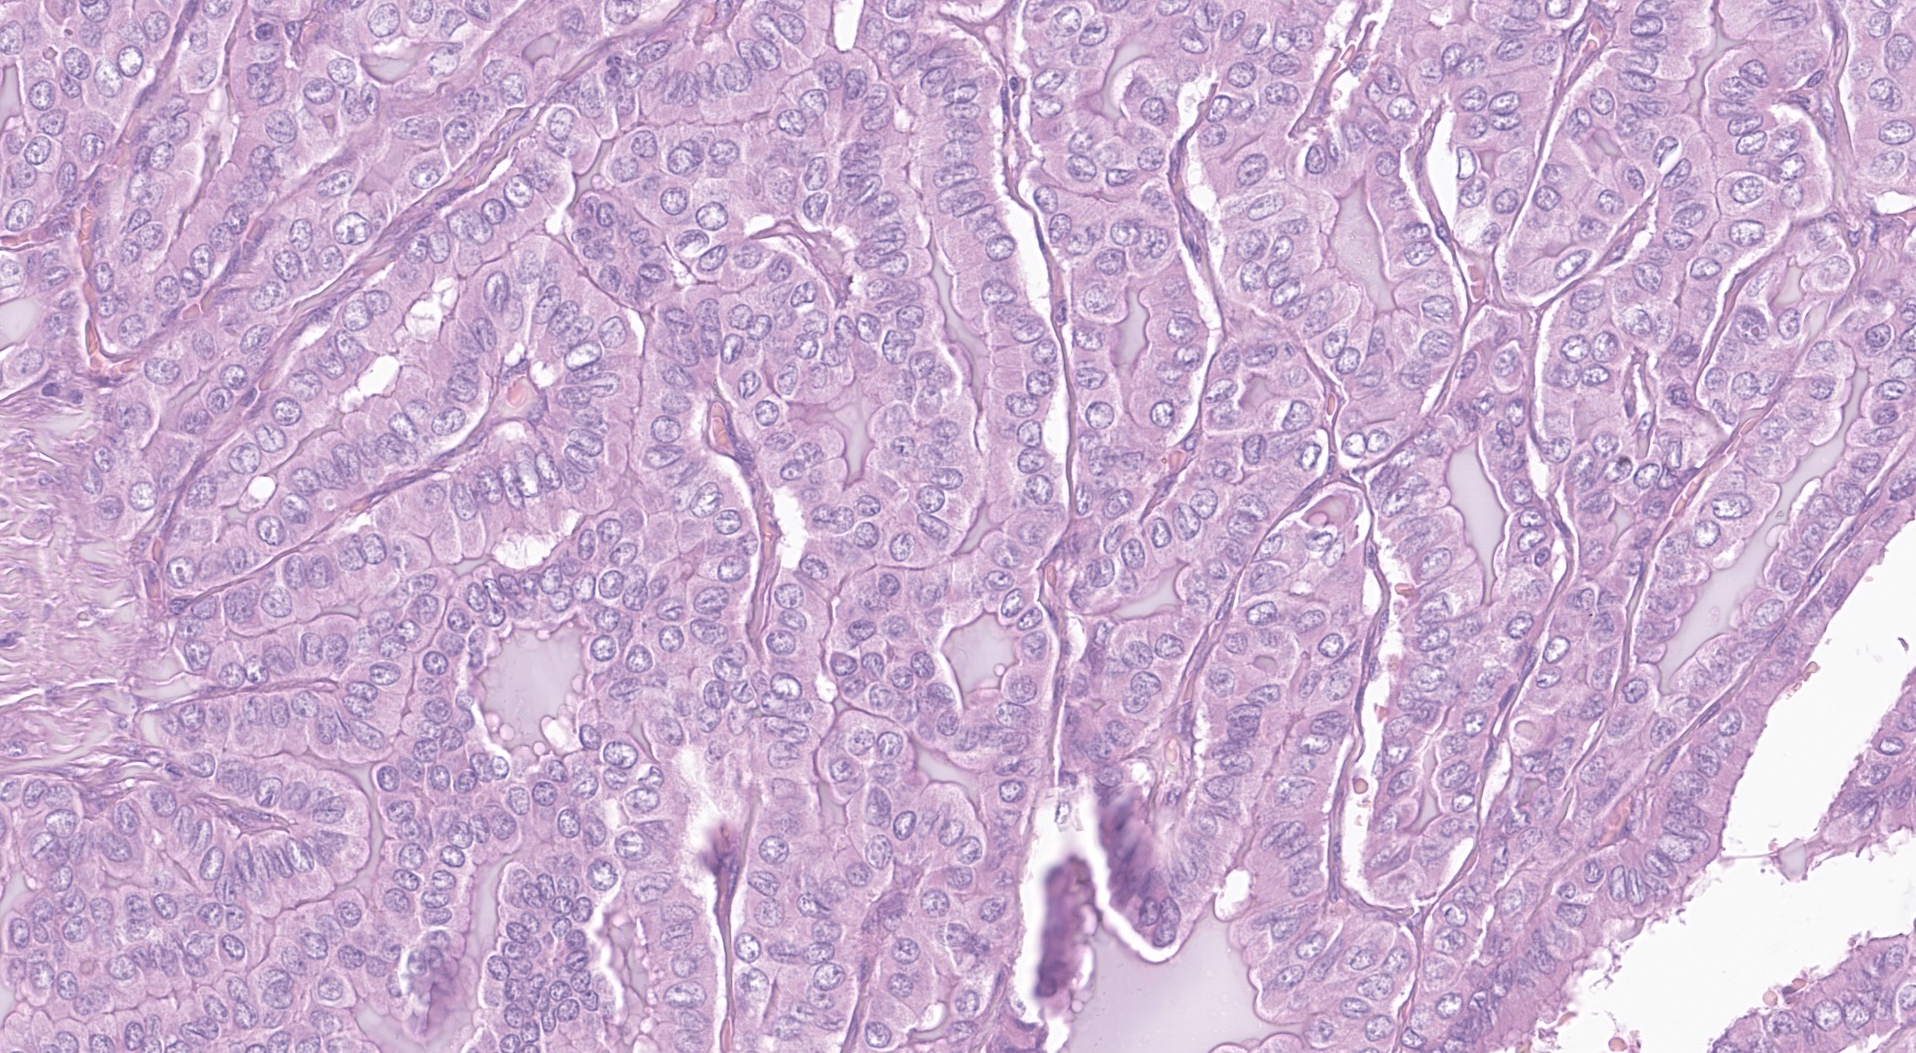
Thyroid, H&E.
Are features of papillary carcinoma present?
Yes. The appearance is that of papillary thyroid carcinoma.